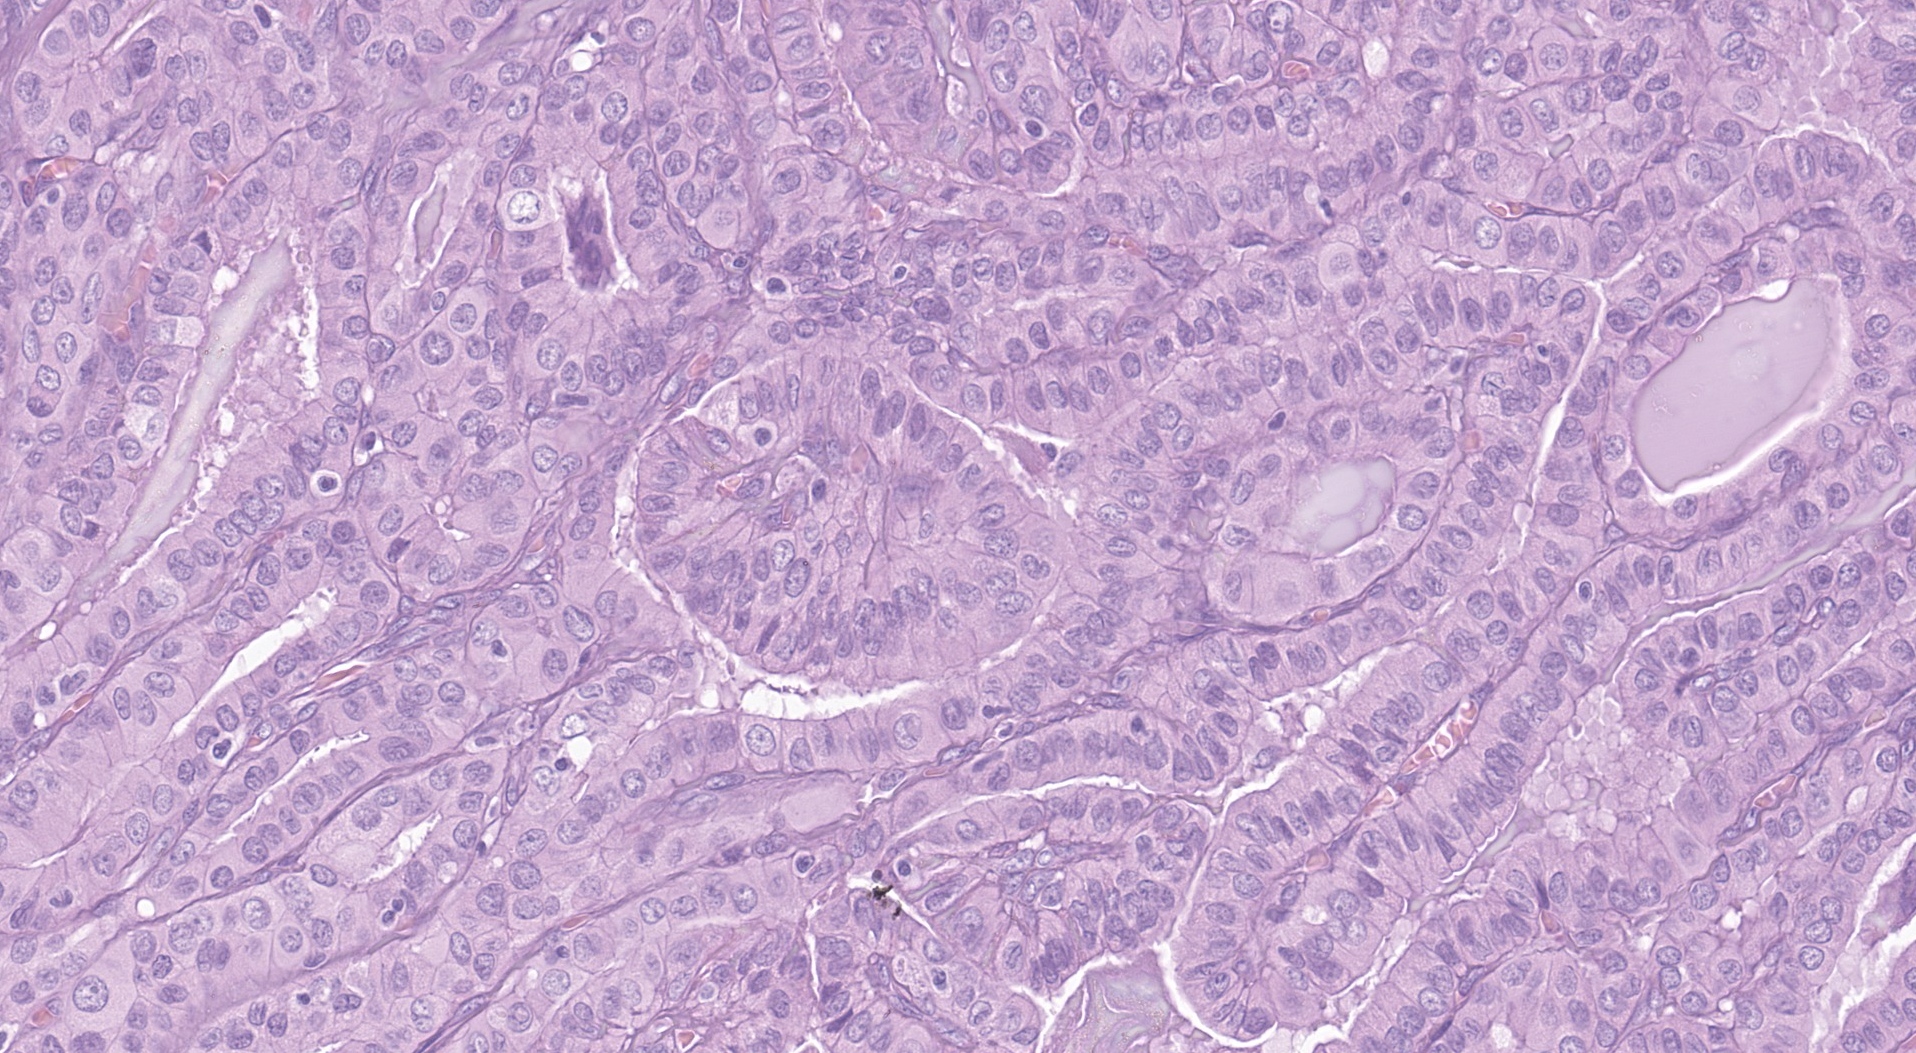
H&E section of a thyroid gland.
Findings: features of papillary thyroid carcinoma (PTC).